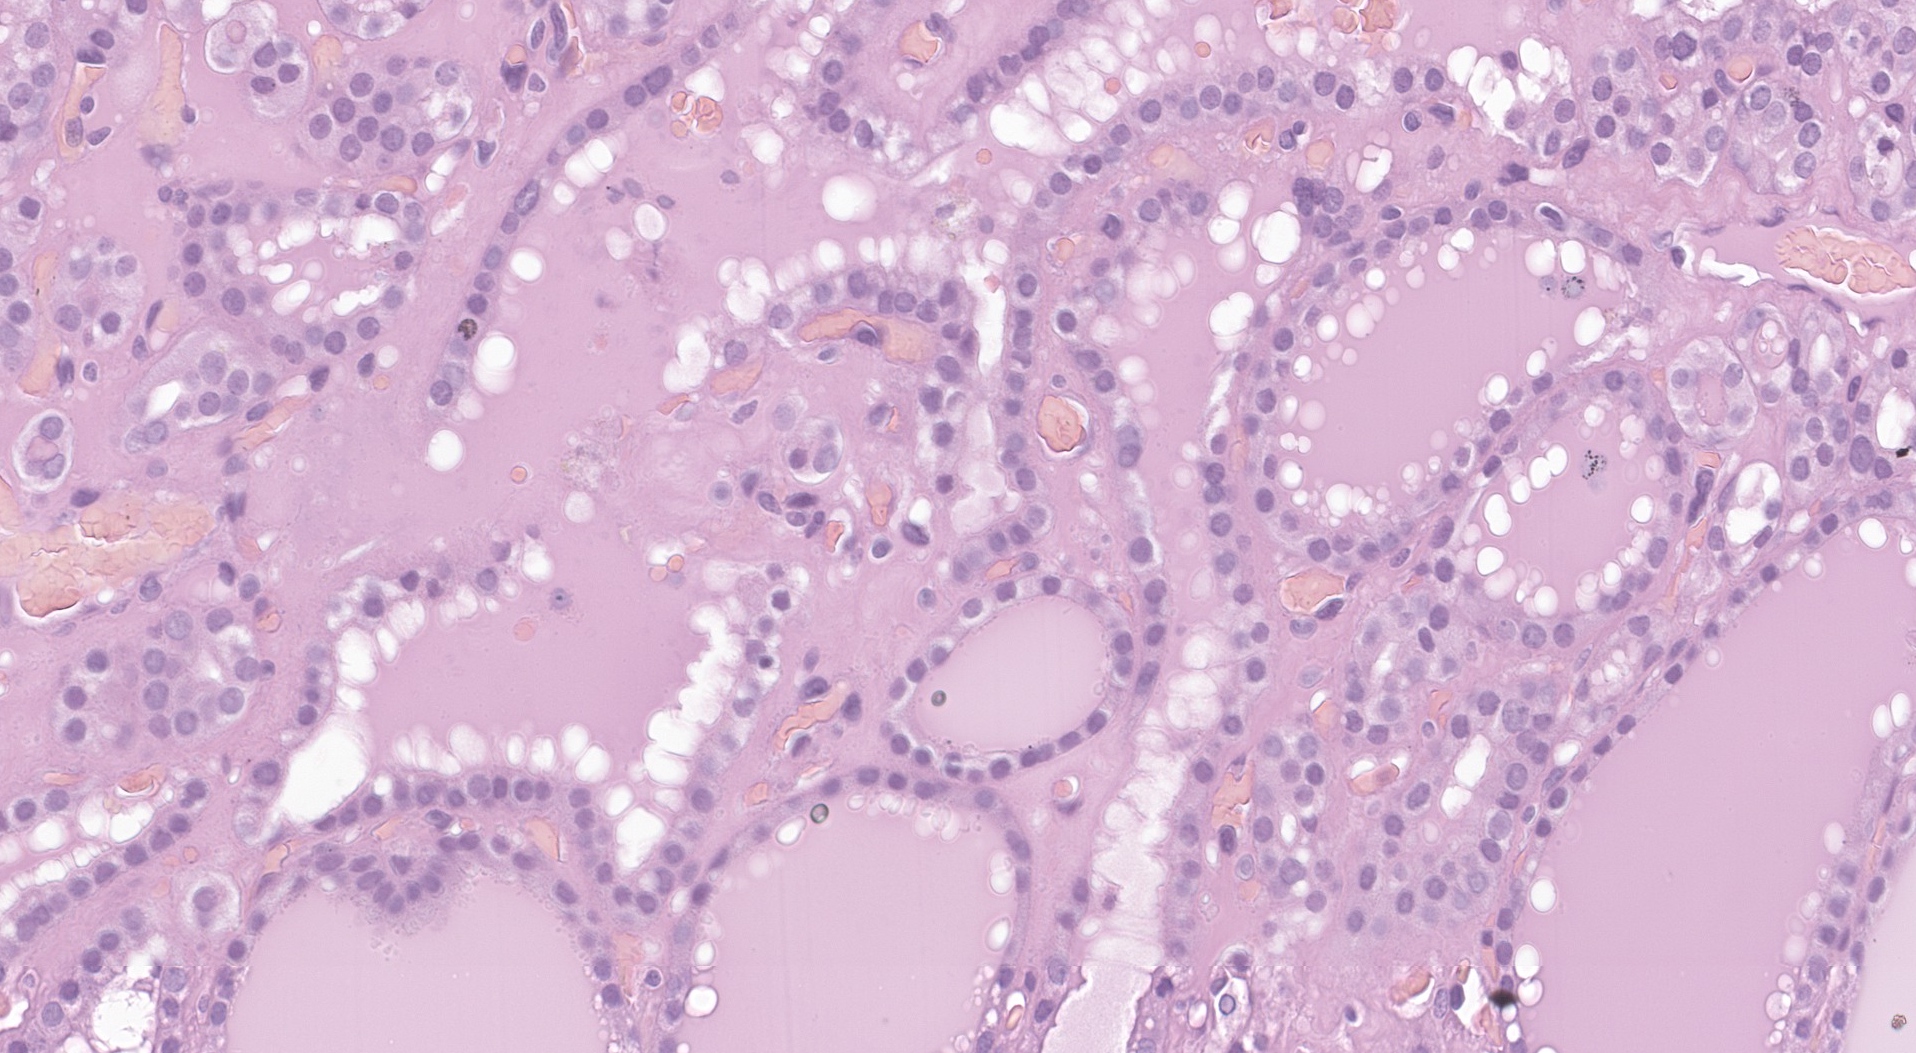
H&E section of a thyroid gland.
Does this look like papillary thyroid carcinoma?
No. There are no features of papillary thyroid carcinoma.